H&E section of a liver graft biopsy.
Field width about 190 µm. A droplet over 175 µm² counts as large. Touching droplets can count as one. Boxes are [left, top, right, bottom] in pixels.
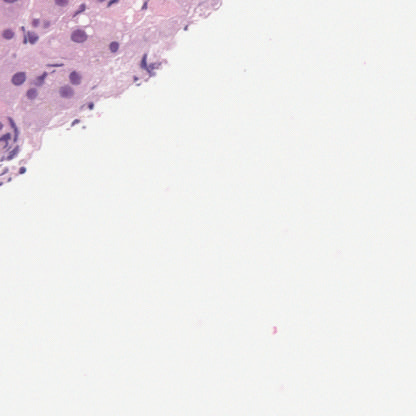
Fat droplets take up about 1.1% of the tissue in this field, only small droplets, 5 in all.